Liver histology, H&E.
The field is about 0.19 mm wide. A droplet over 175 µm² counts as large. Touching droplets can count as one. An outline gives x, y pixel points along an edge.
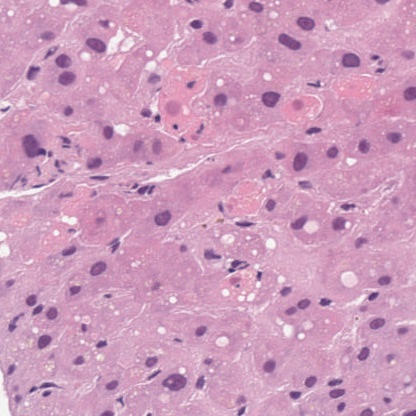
Fat droplets take up about 1.7% of the tissue in this field, only small droplets, about 65 in all.